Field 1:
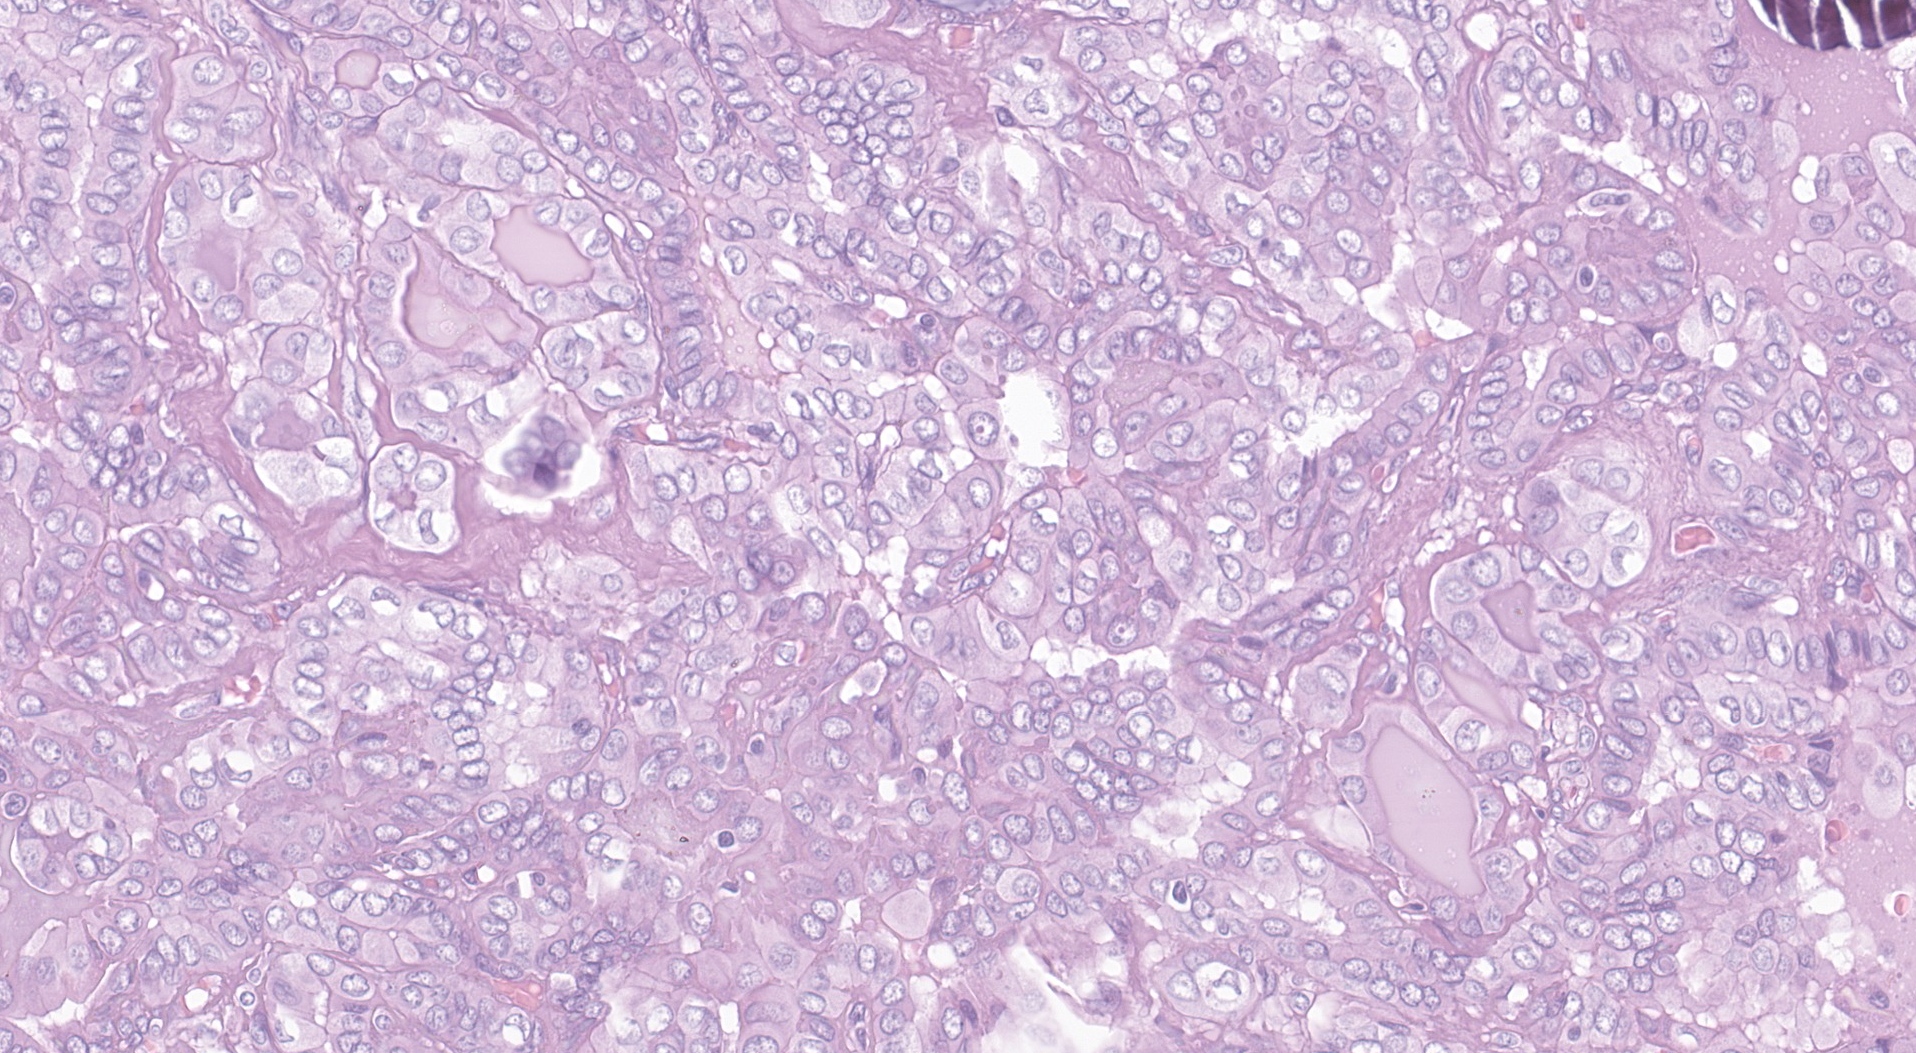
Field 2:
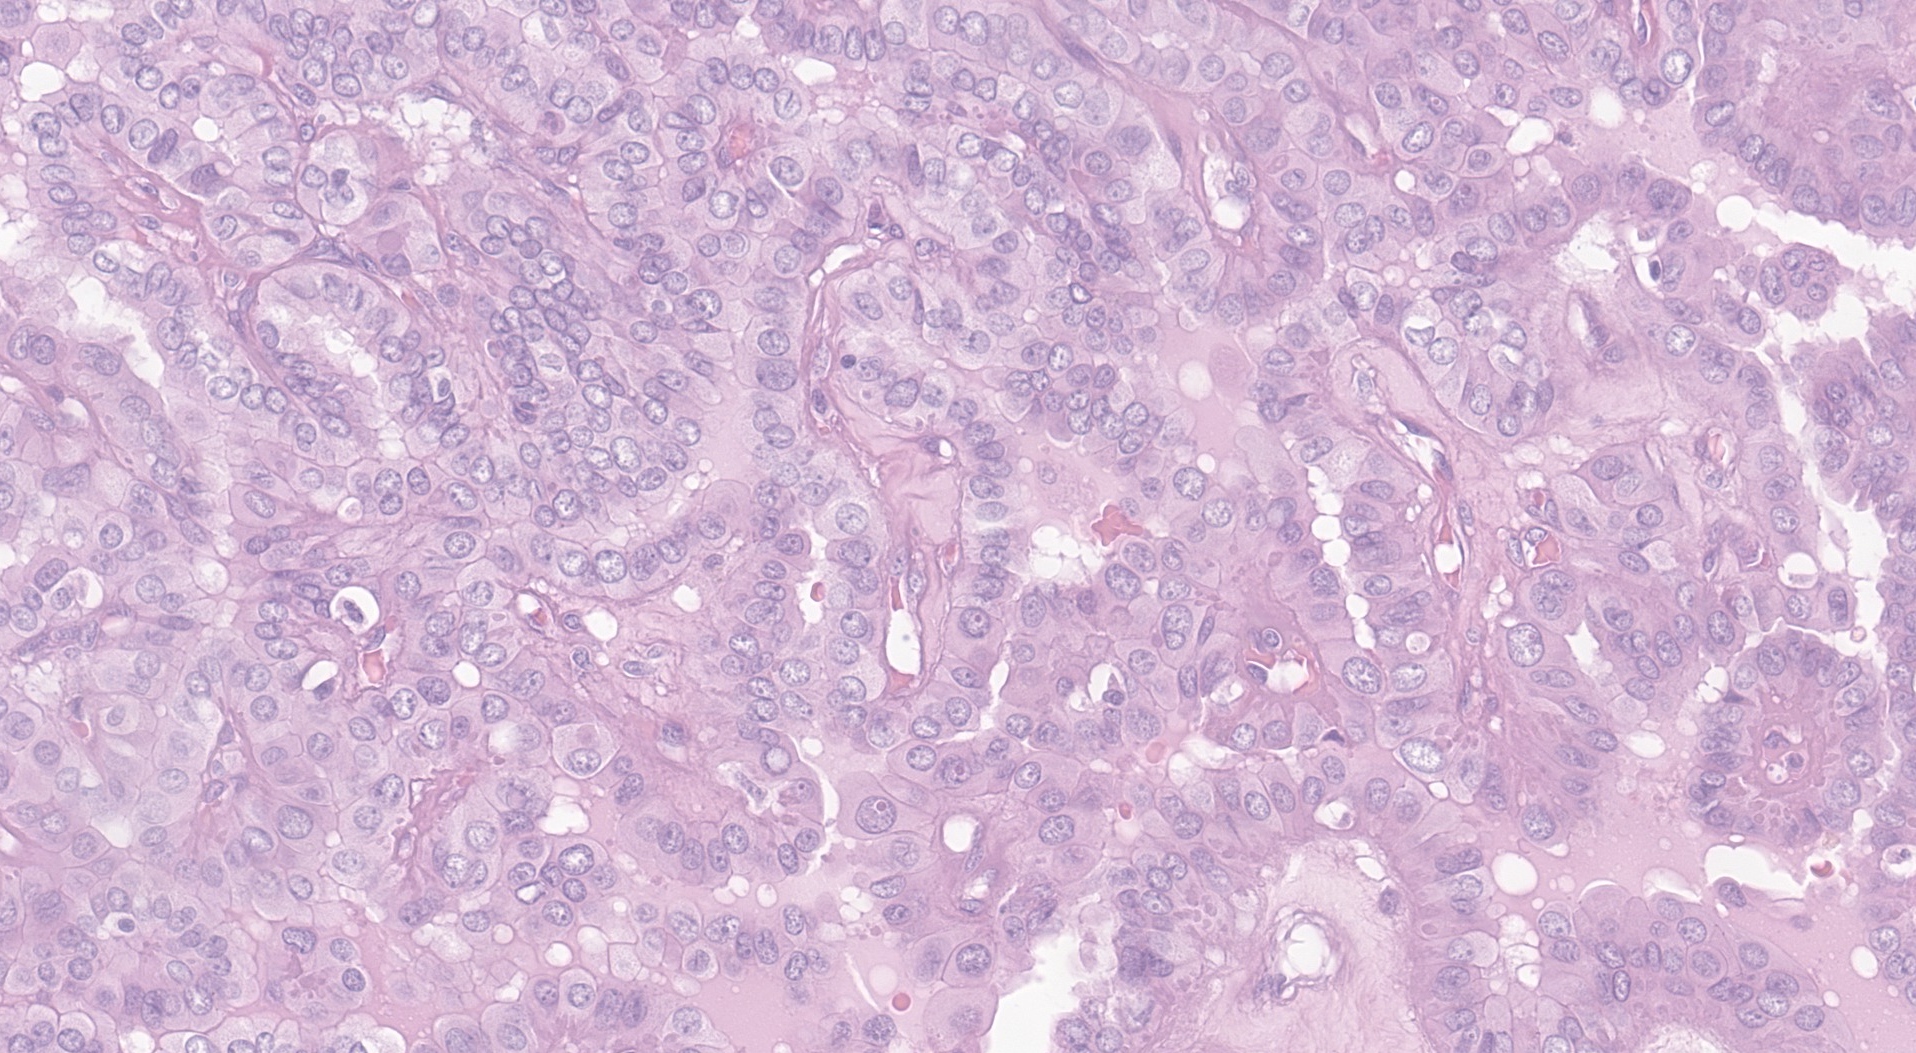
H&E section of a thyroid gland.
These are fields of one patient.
Field 1: consistent with papillary carcinoma.
Field 2: consistent with papillary carcinoma.